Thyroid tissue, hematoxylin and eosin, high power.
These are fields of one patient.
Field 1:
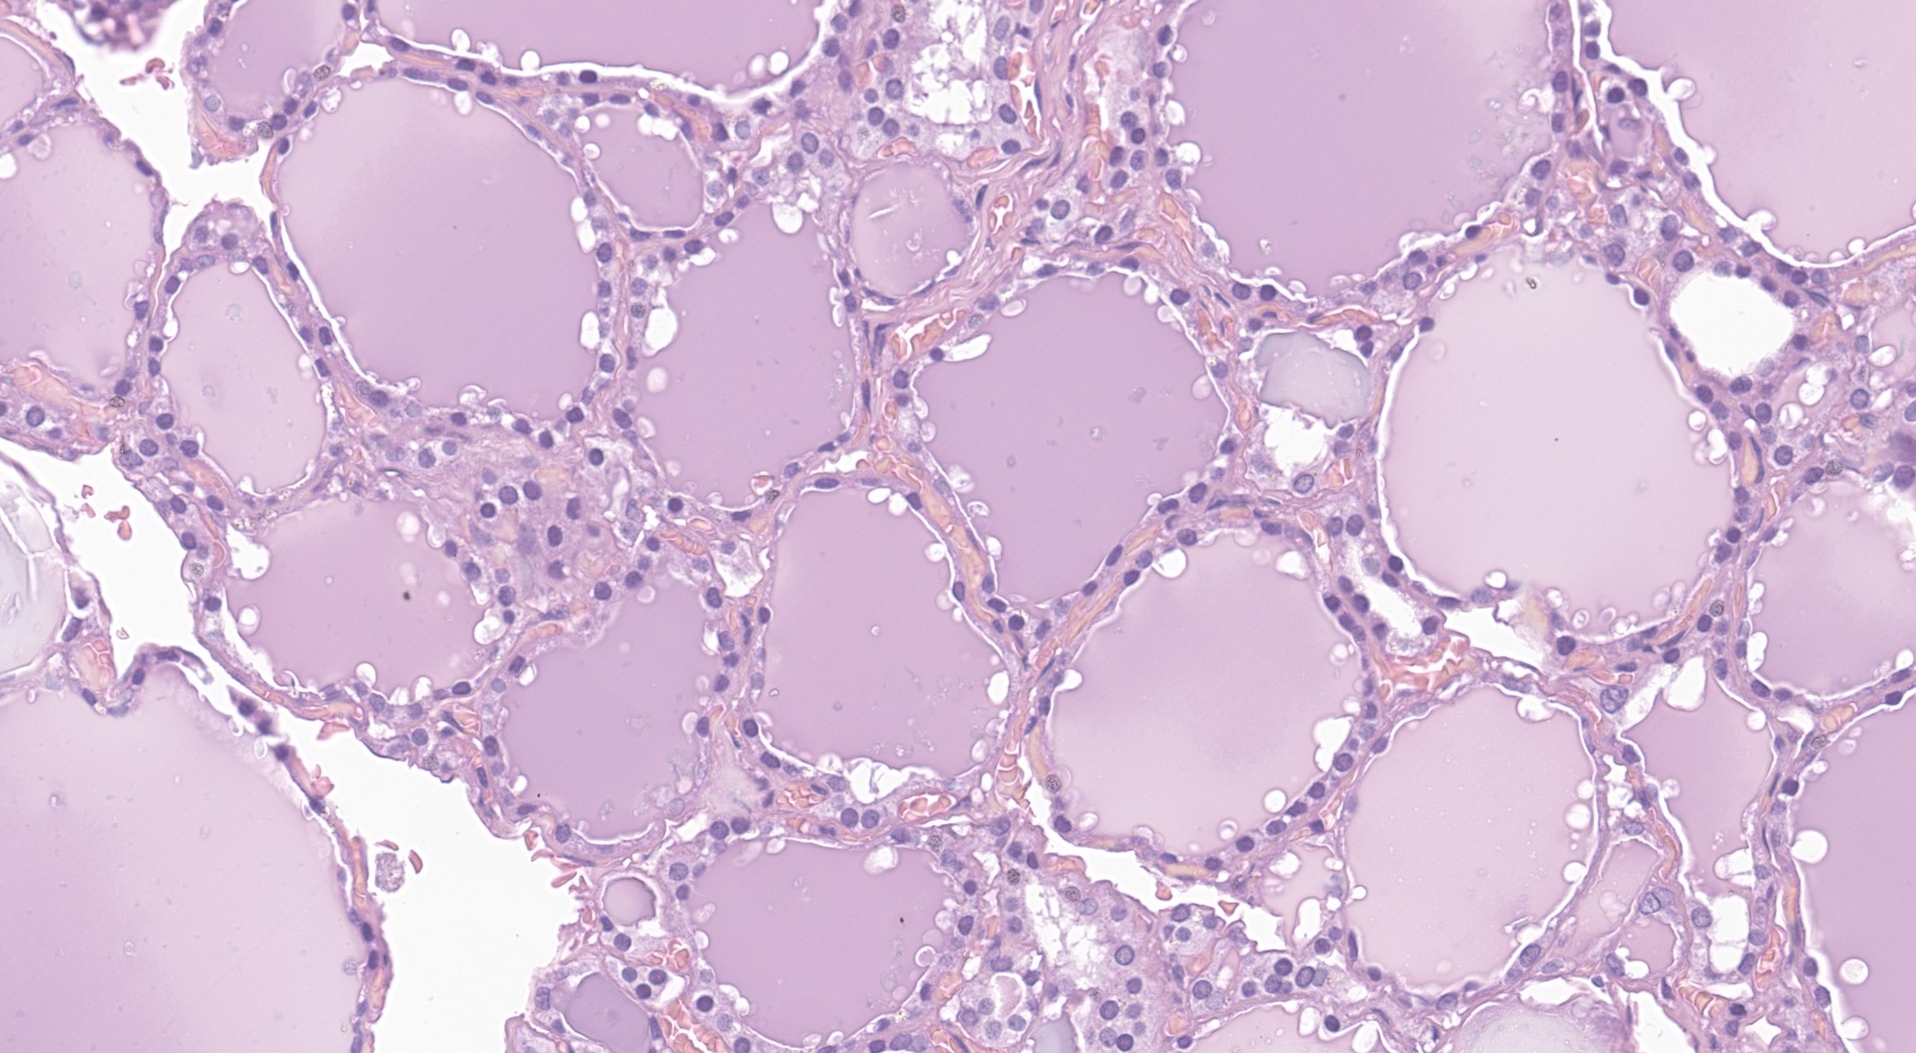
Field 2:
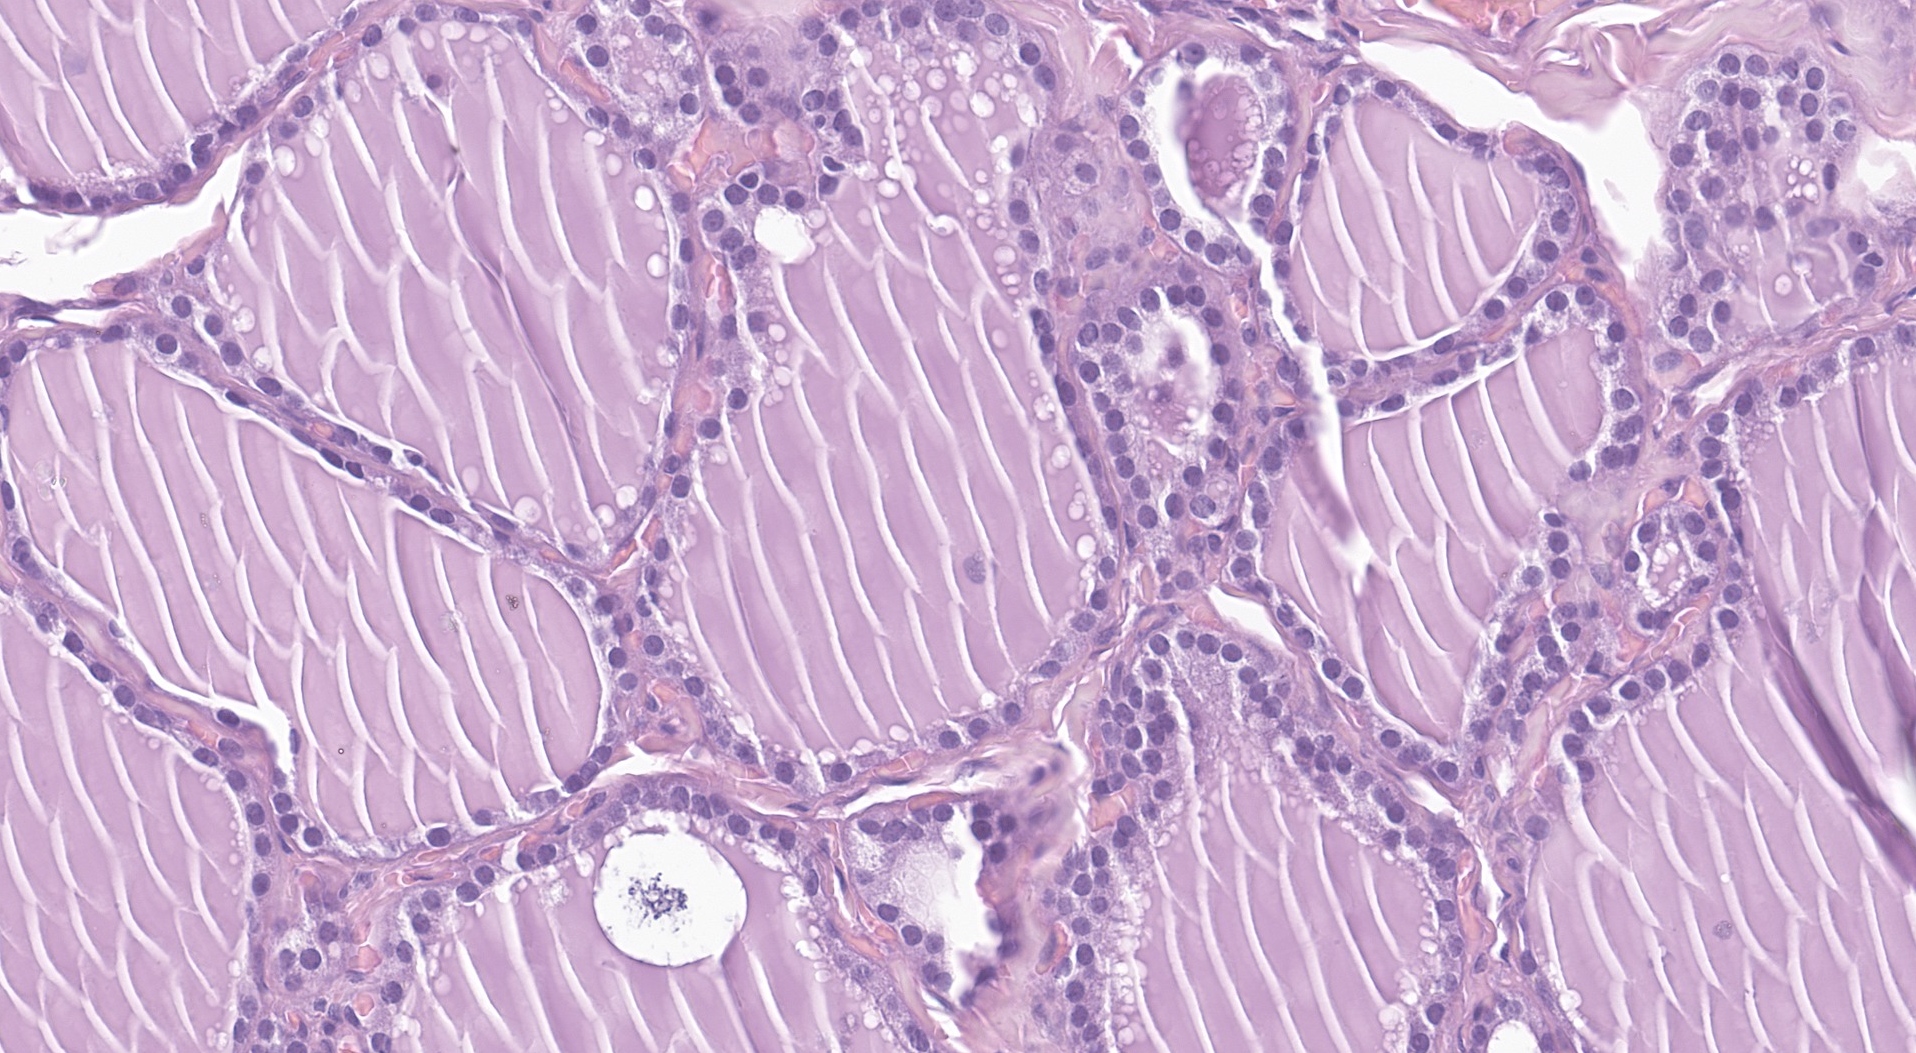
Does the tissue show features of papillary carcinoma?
No. This thyroid tissue does not look like papillary carcinoma.